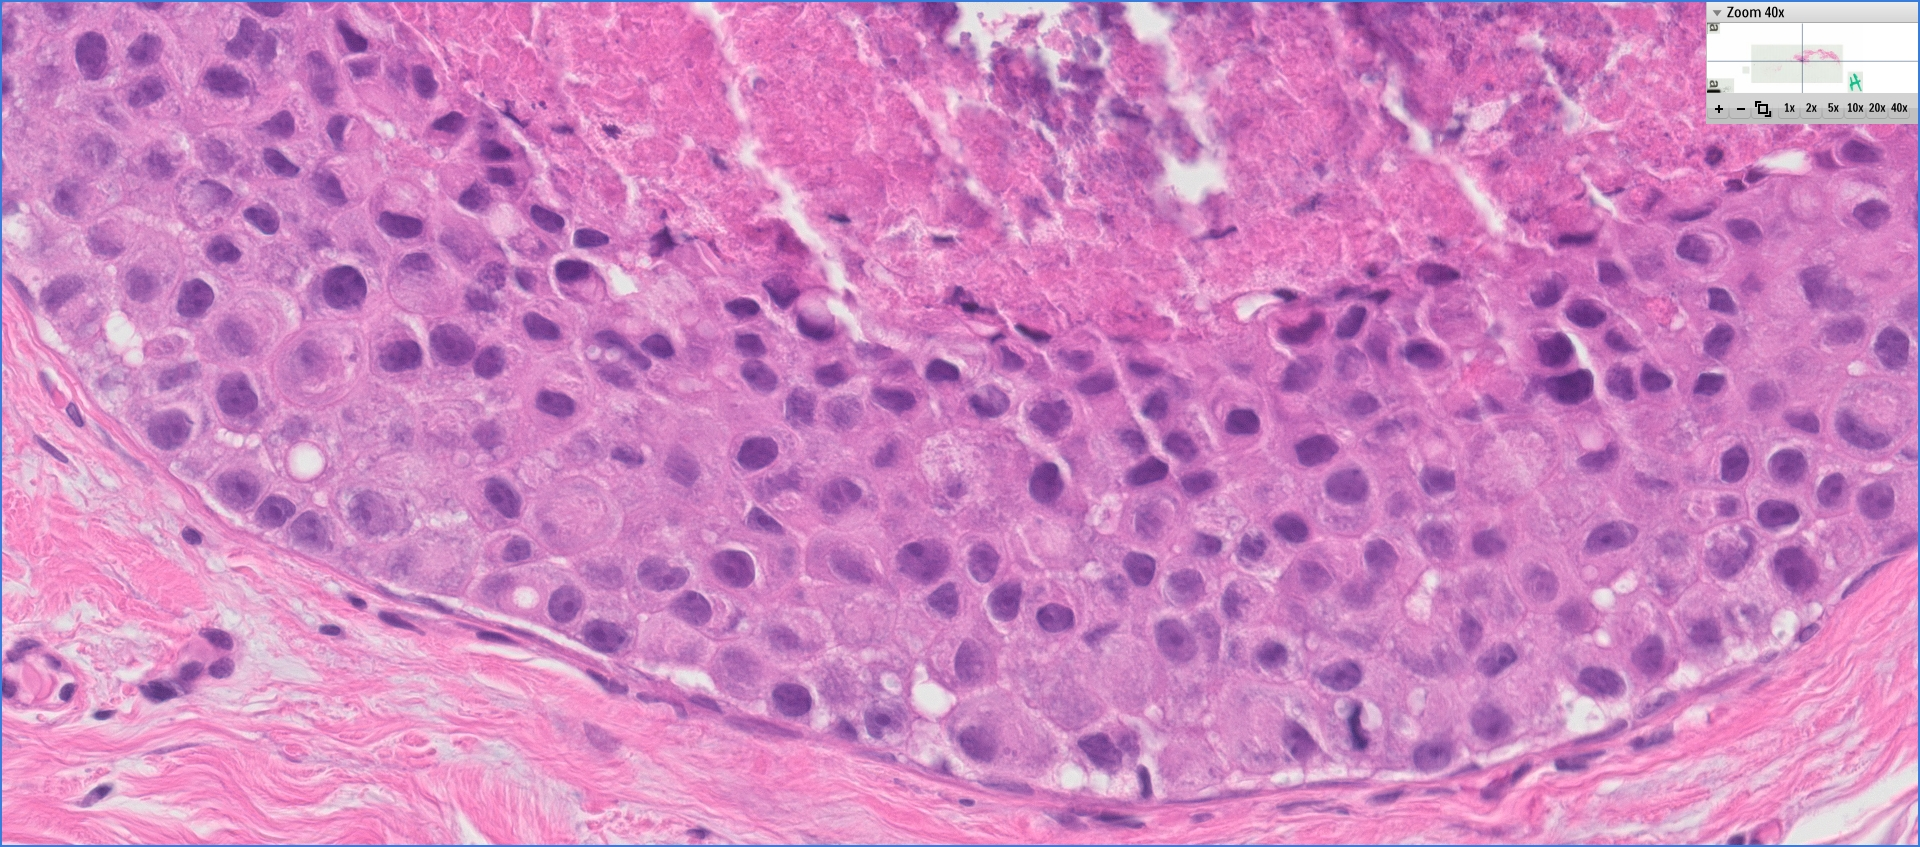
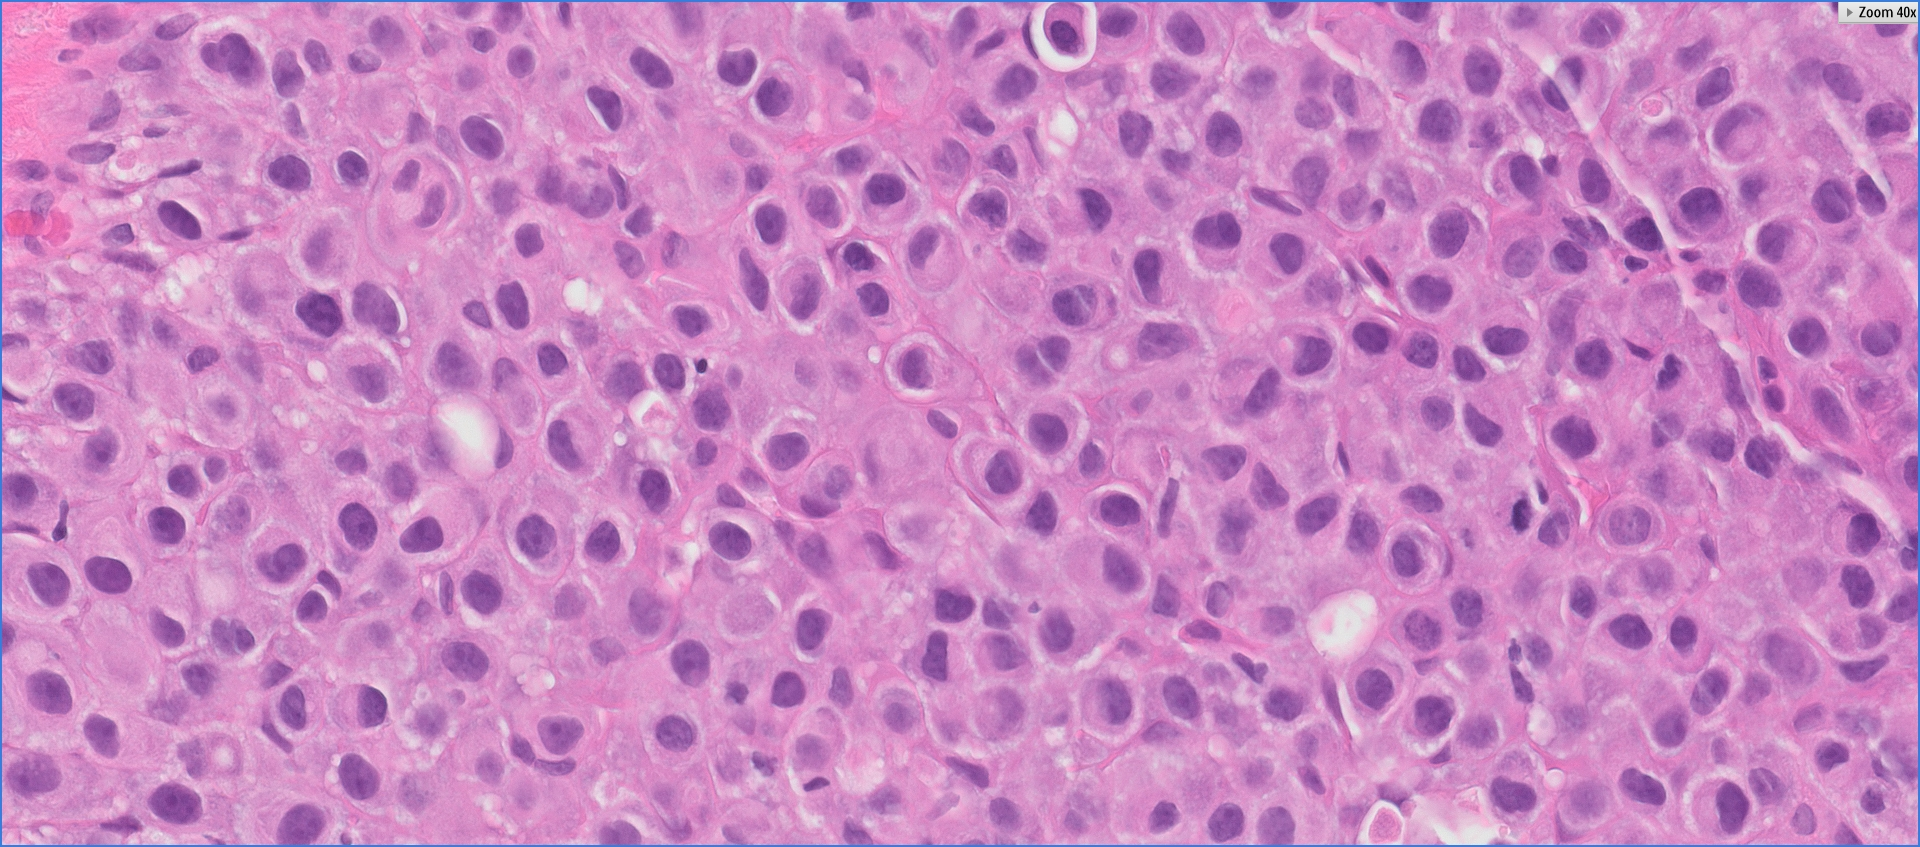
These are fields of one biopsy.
H&E section of a breast biopsy.
Ducts shown: ductal carcinoma in situ (DCIS), high nuclear grade.